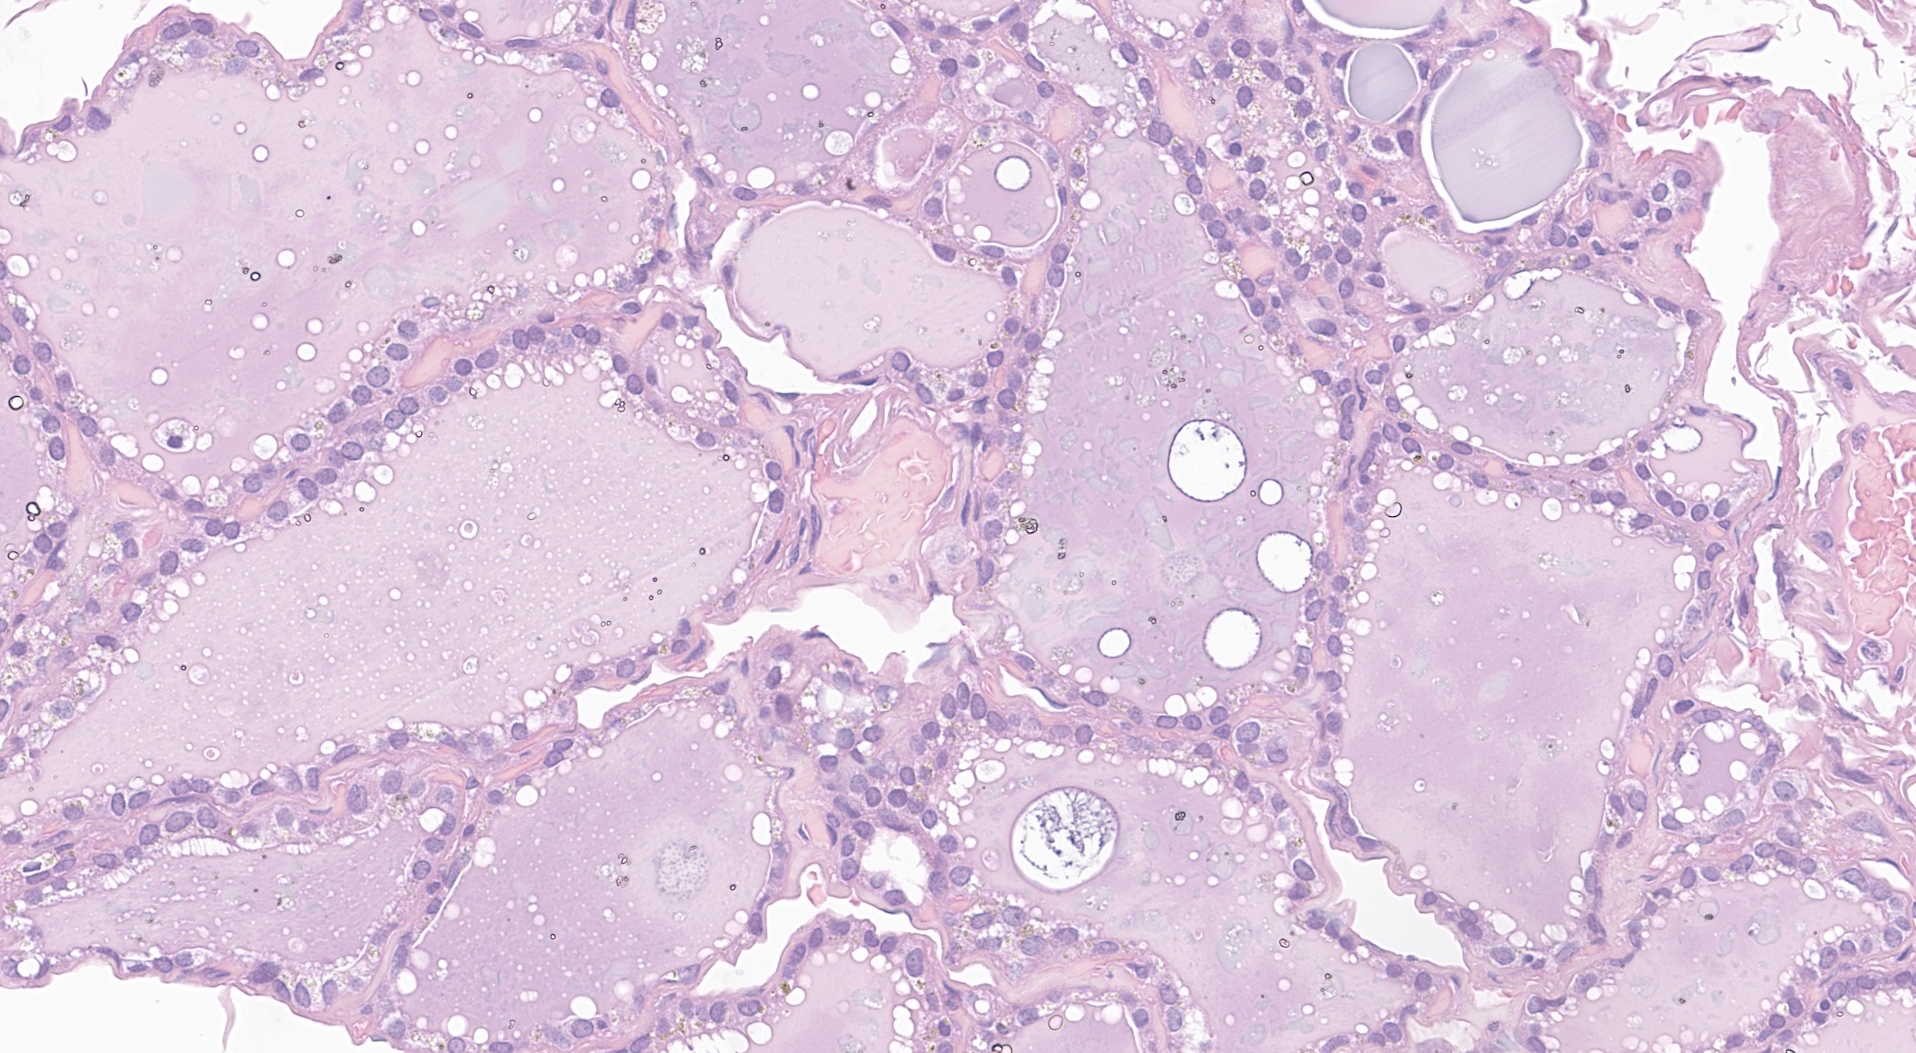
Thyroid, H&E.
Features of papillary thyroid carcinoma are not seen.